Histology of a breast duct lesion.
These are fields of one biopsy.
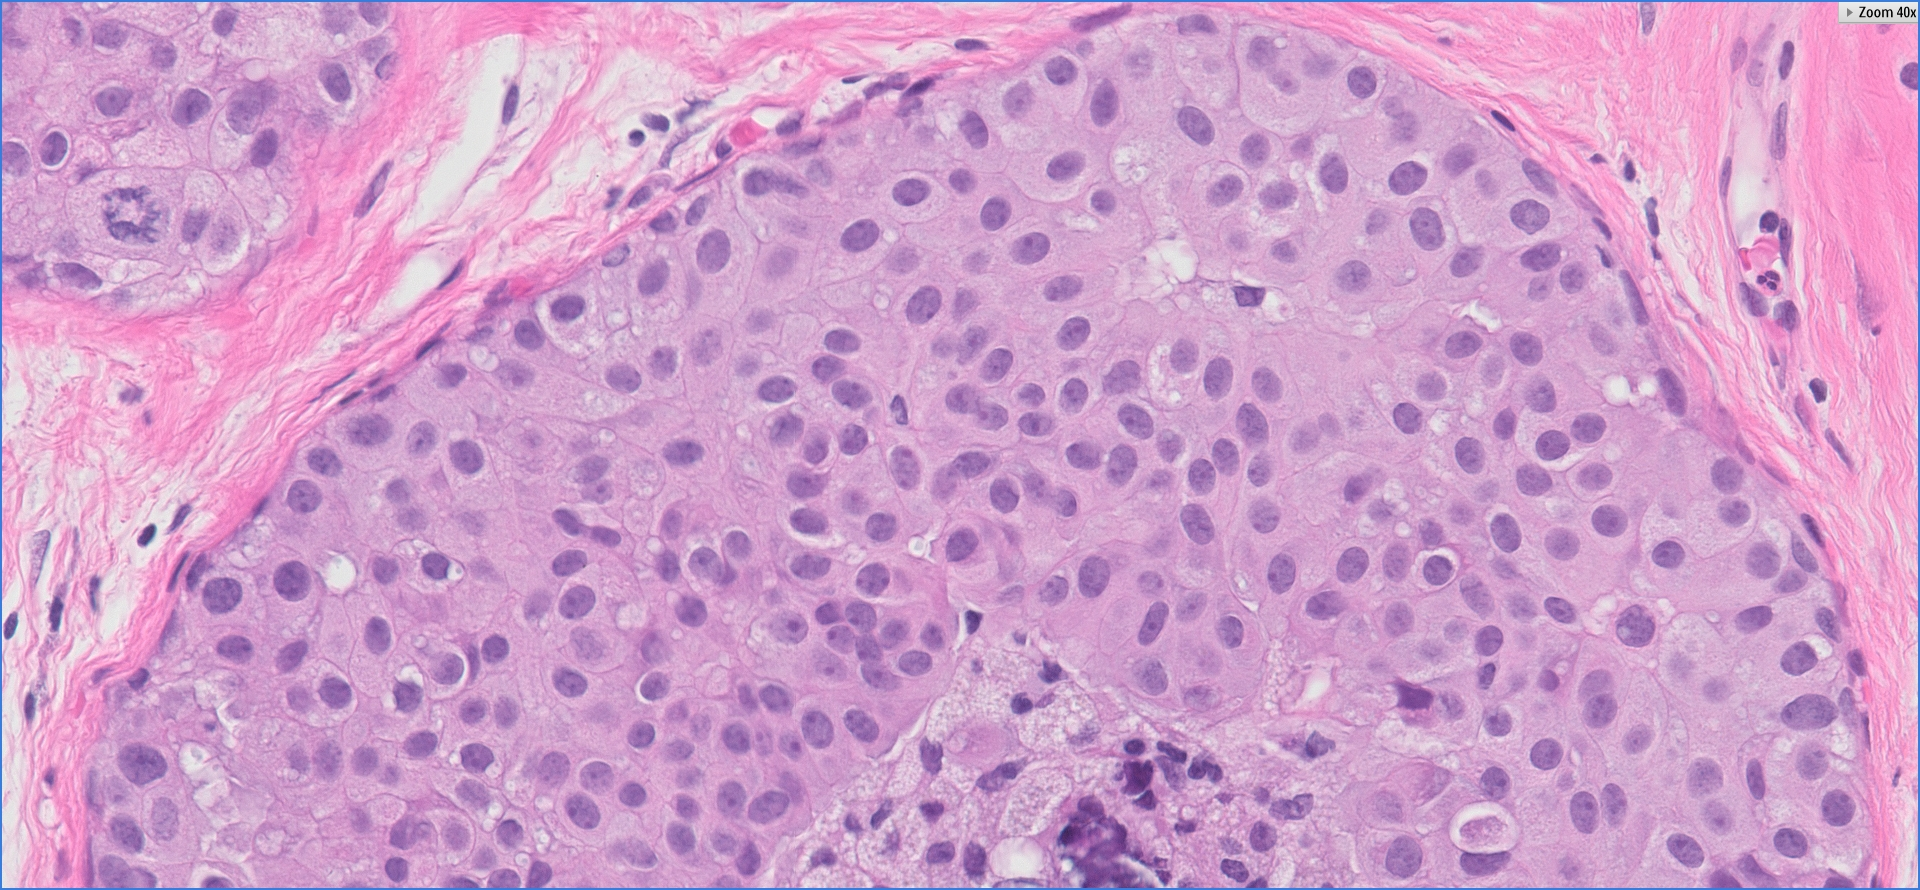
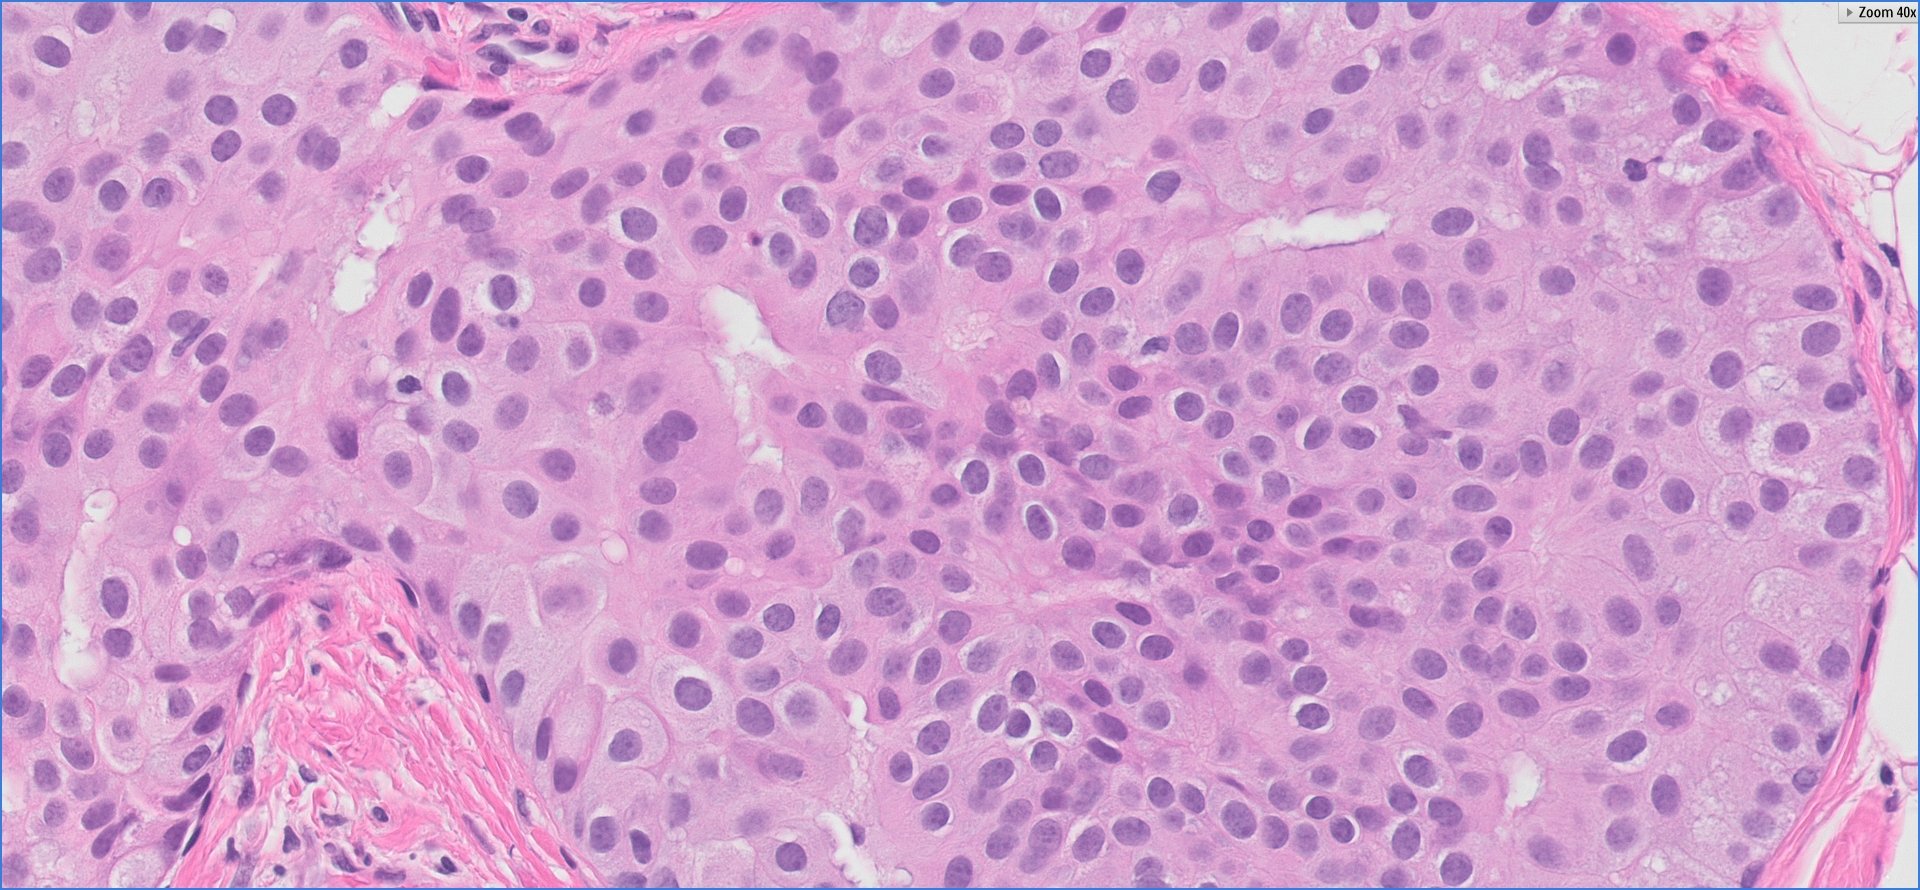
Ducts shown: ductal carcinoma in situ, nuclear grade 2.